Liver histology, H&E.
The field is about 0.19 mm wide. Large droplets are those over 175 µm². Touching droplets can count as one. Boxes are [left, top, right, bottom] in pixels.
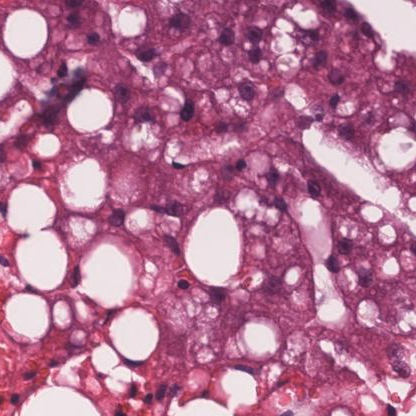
Fat droplets take up about 19% of the tissue in this field, mostly large droplets by area: about 15 large fat droplets (about 13% of the tissue) and about 55 small fat droplets.
The 12 largest droplets:
[6, 8, 45, 56]
[8, 292, 47, 342]
[10, 183, 53, 230]
[17, 386, 103, 415]
[18, 230, 65, 290]
[66, 158, 103, 209]
[69, 89, 111, 131]
[85, 244, 130, 305]
[112, 306, 157, 360]
[189, 208, 240, 280]
[223, 369, 257, 402]
[379, 131, 415, 172]